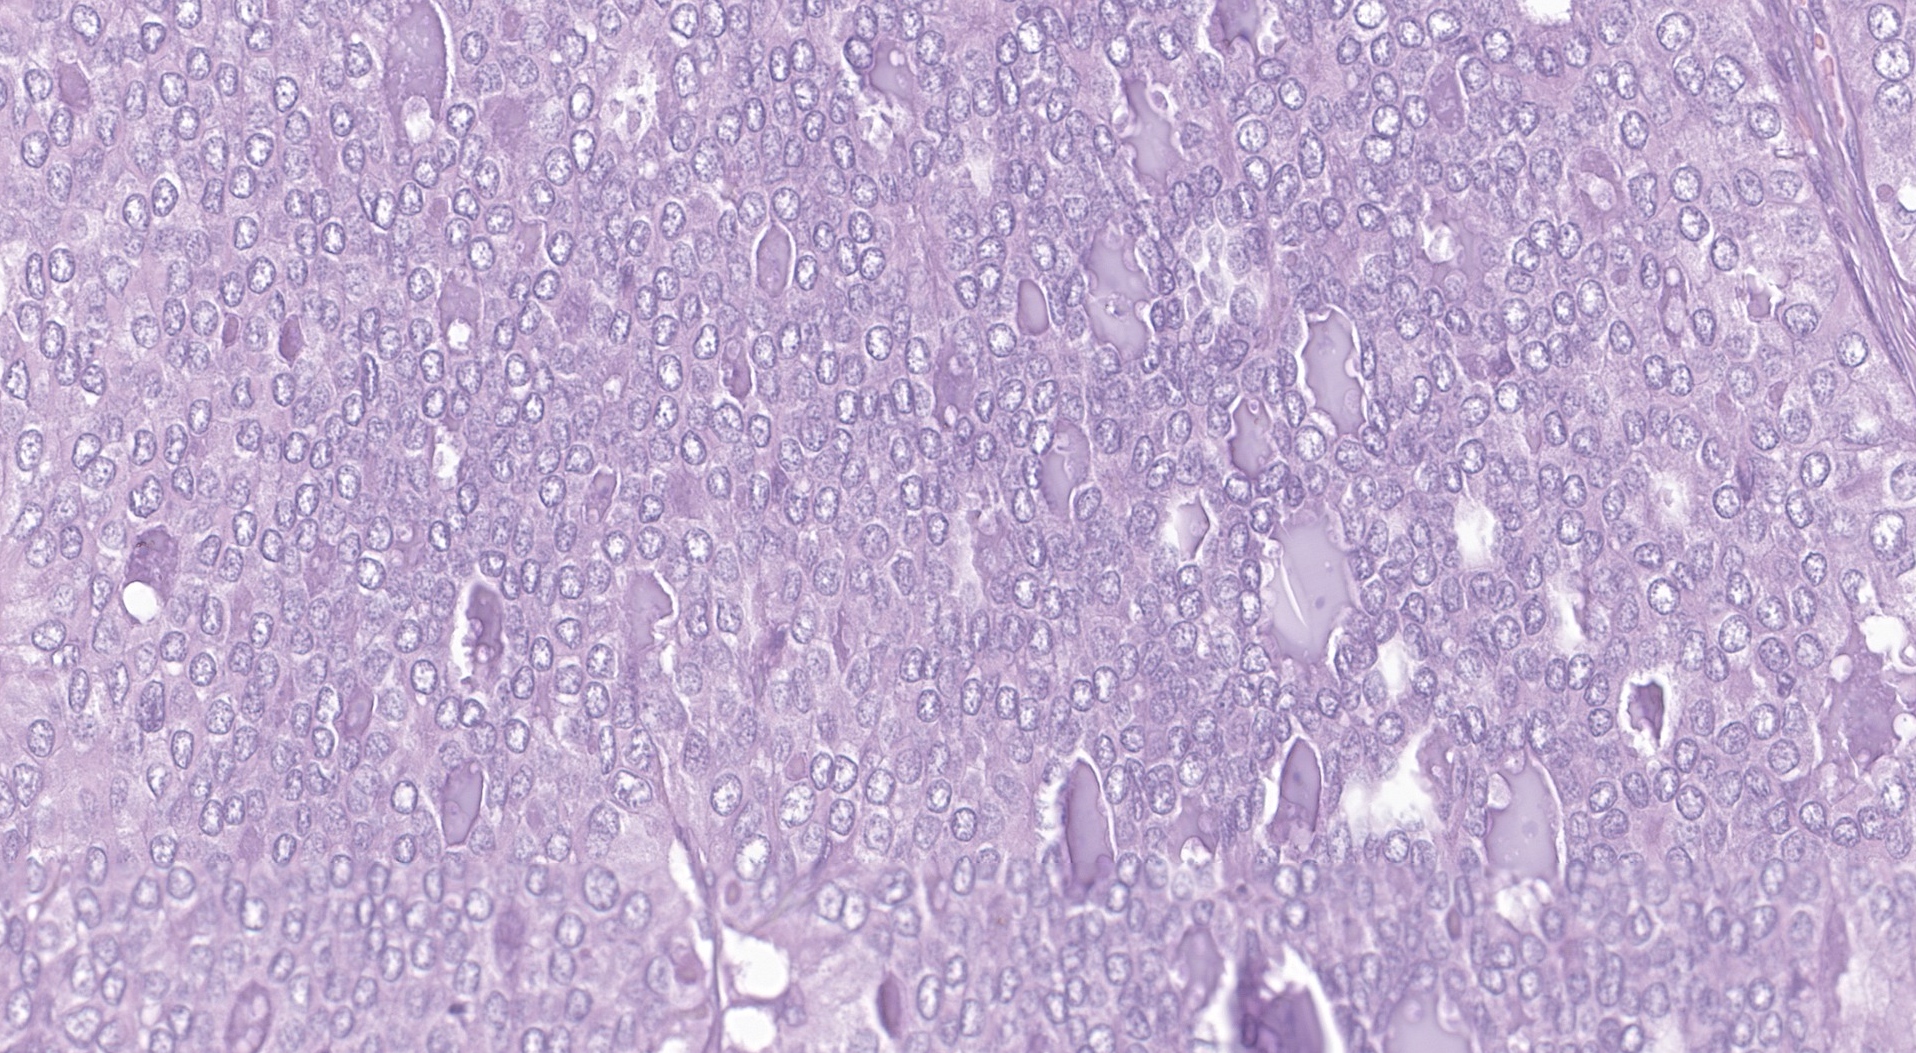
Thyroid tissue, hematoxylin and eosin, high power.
The appearance is that of papillary thyroid carcinoma.